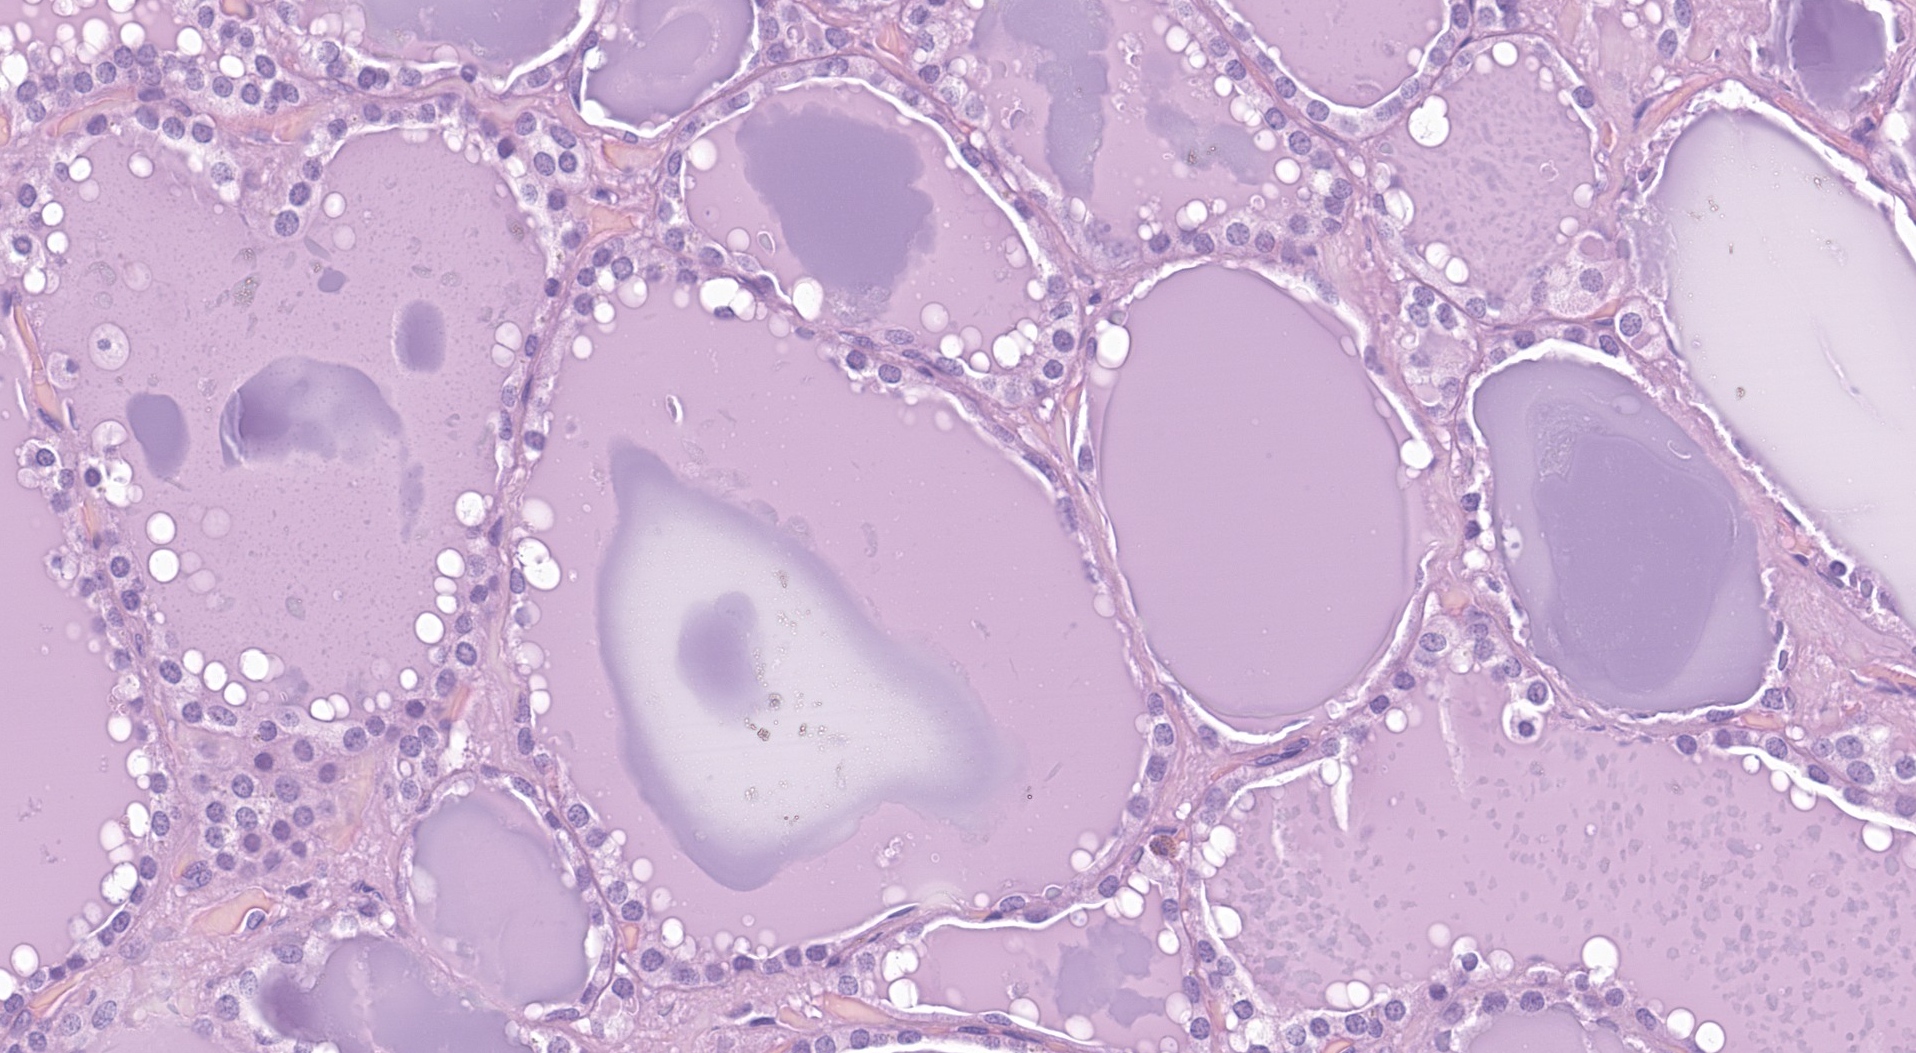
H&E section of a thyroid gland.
Features of papillary thyroid carcinoma are not seen.